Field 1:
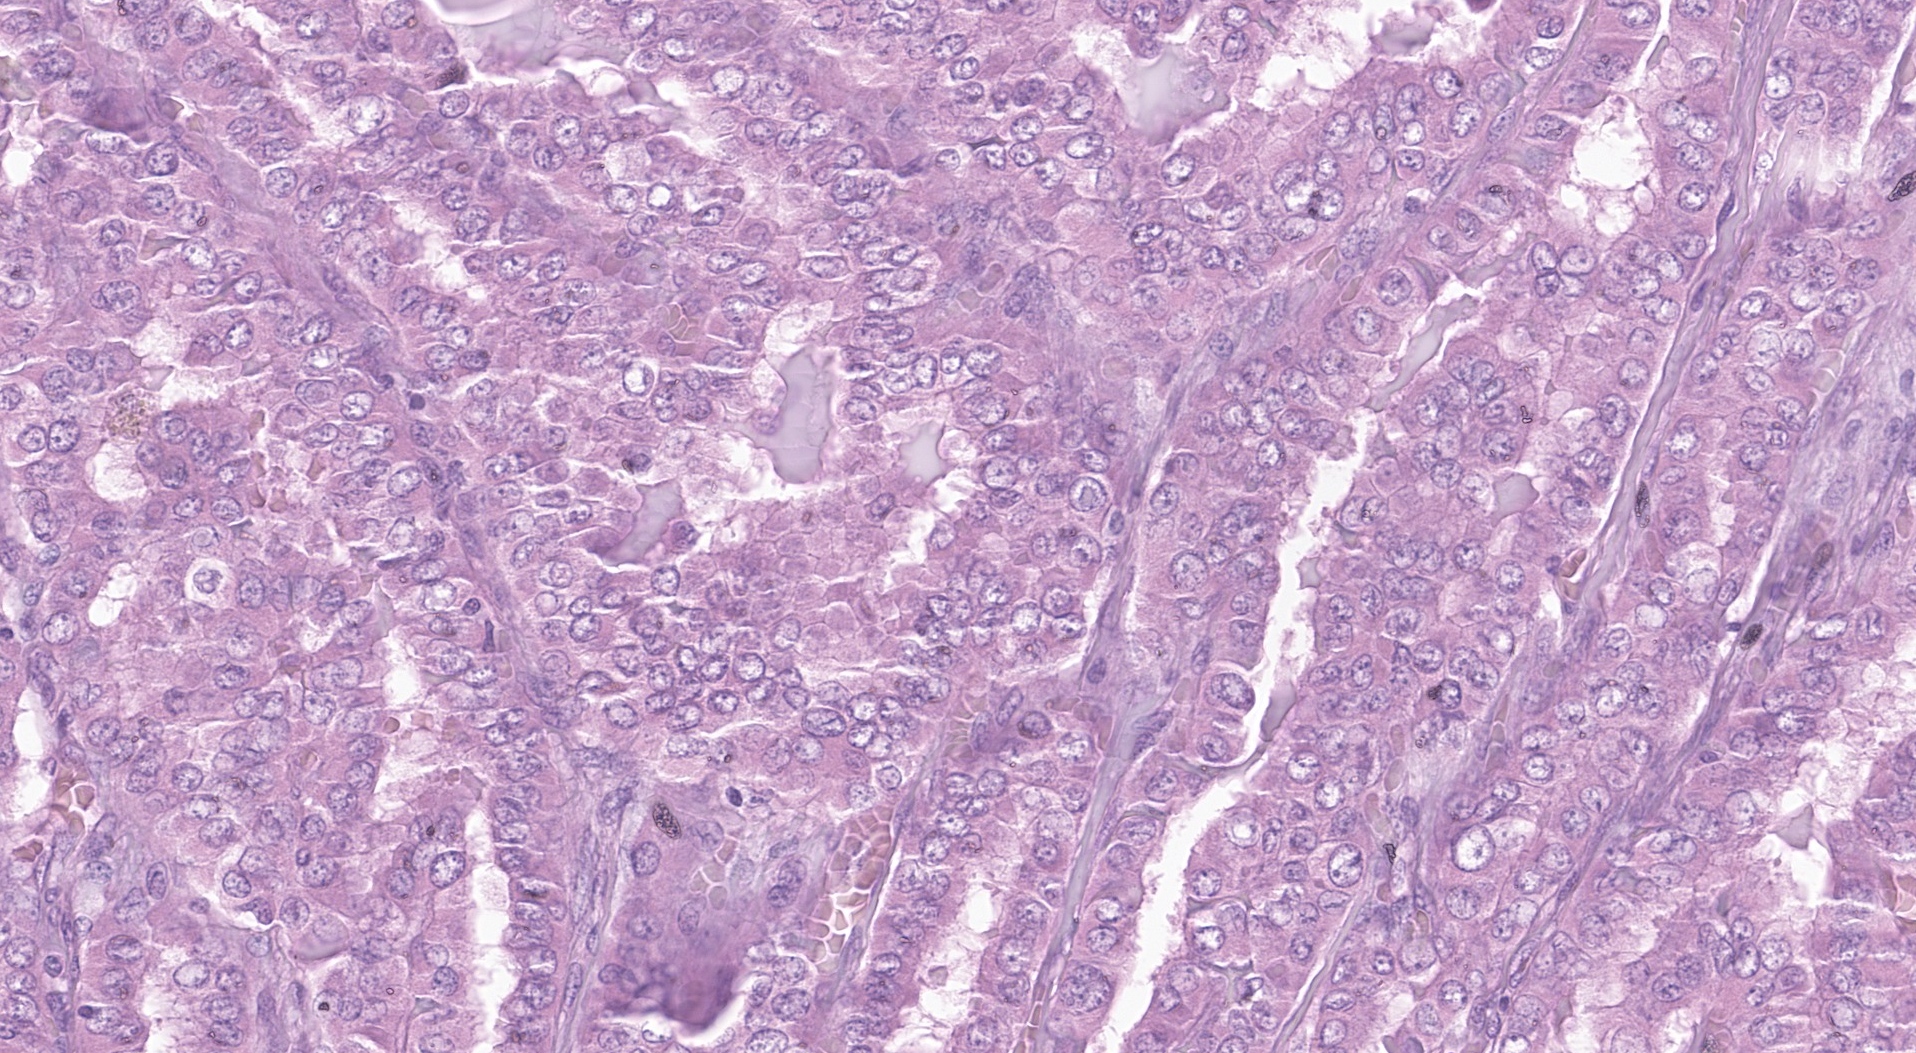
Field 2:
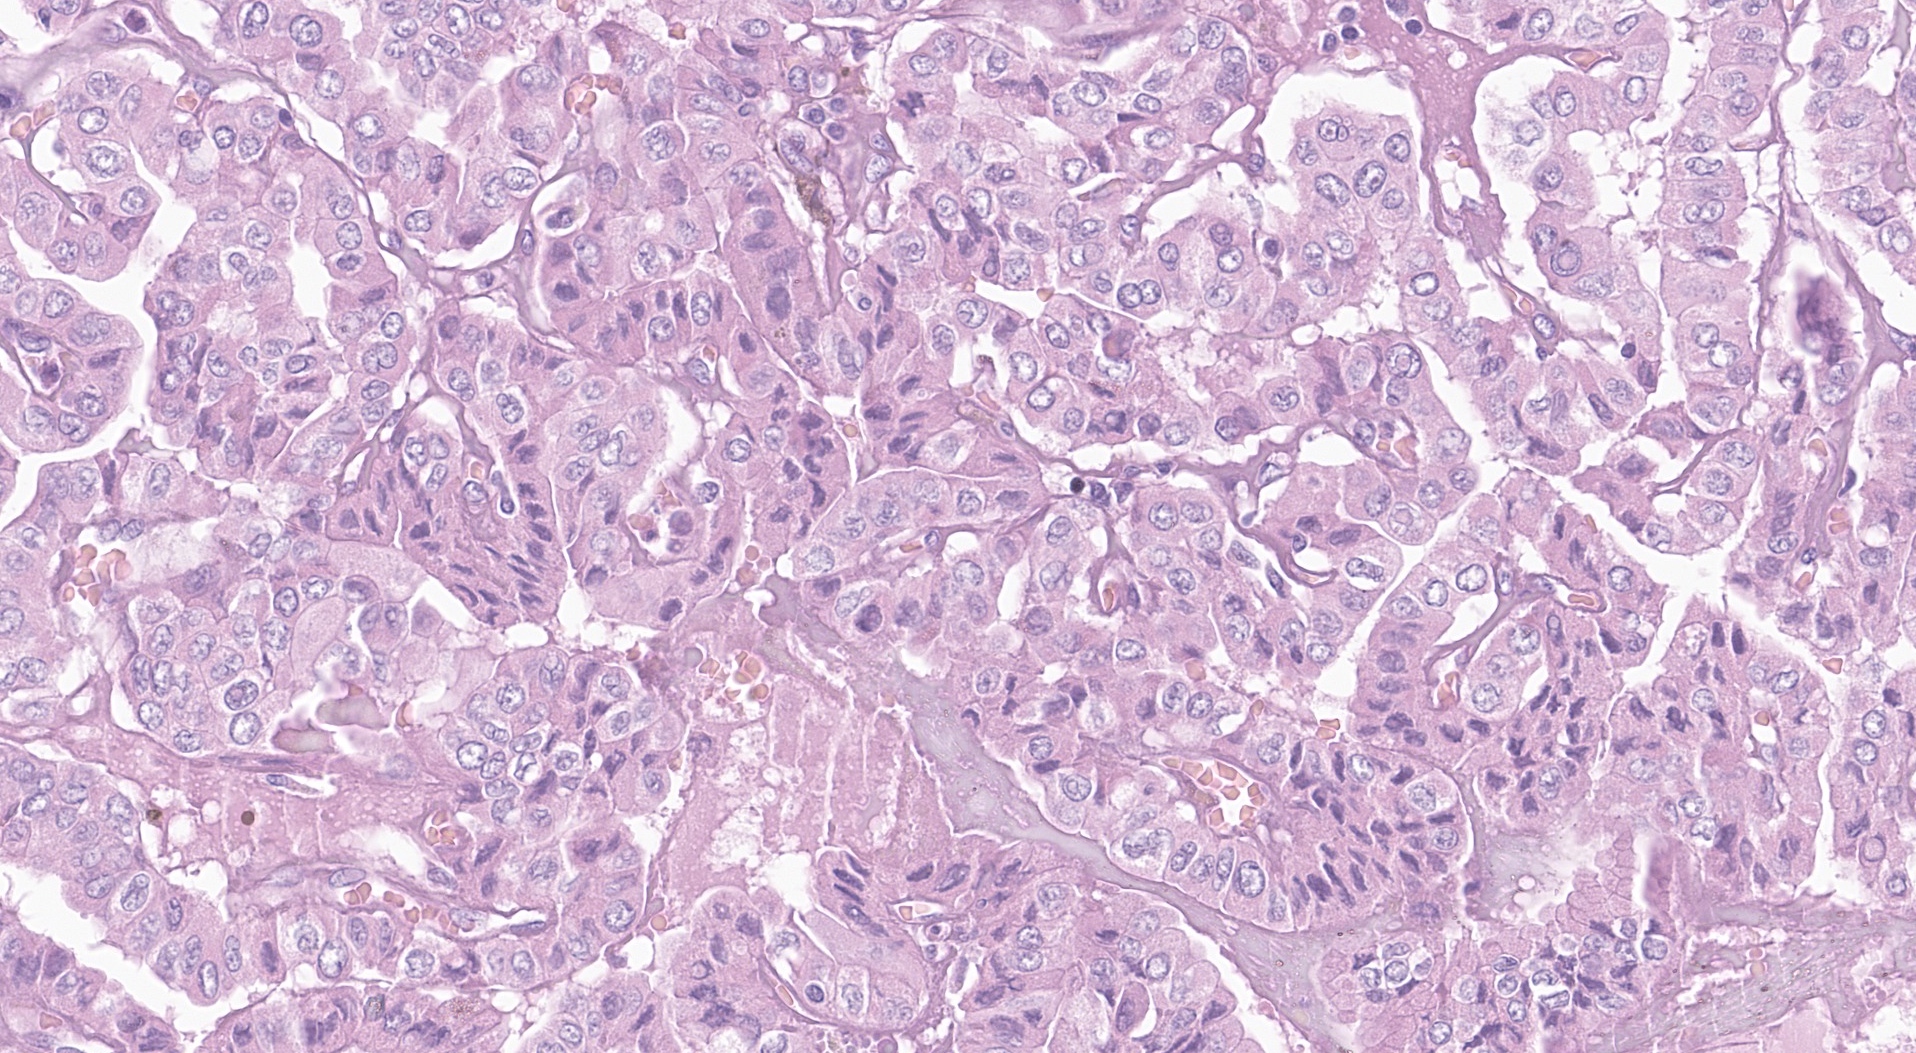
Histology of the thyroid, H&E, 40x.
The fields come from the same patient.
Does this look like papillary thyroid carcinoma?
Yes. The appearance is that of papillary thyroid carcinoma.